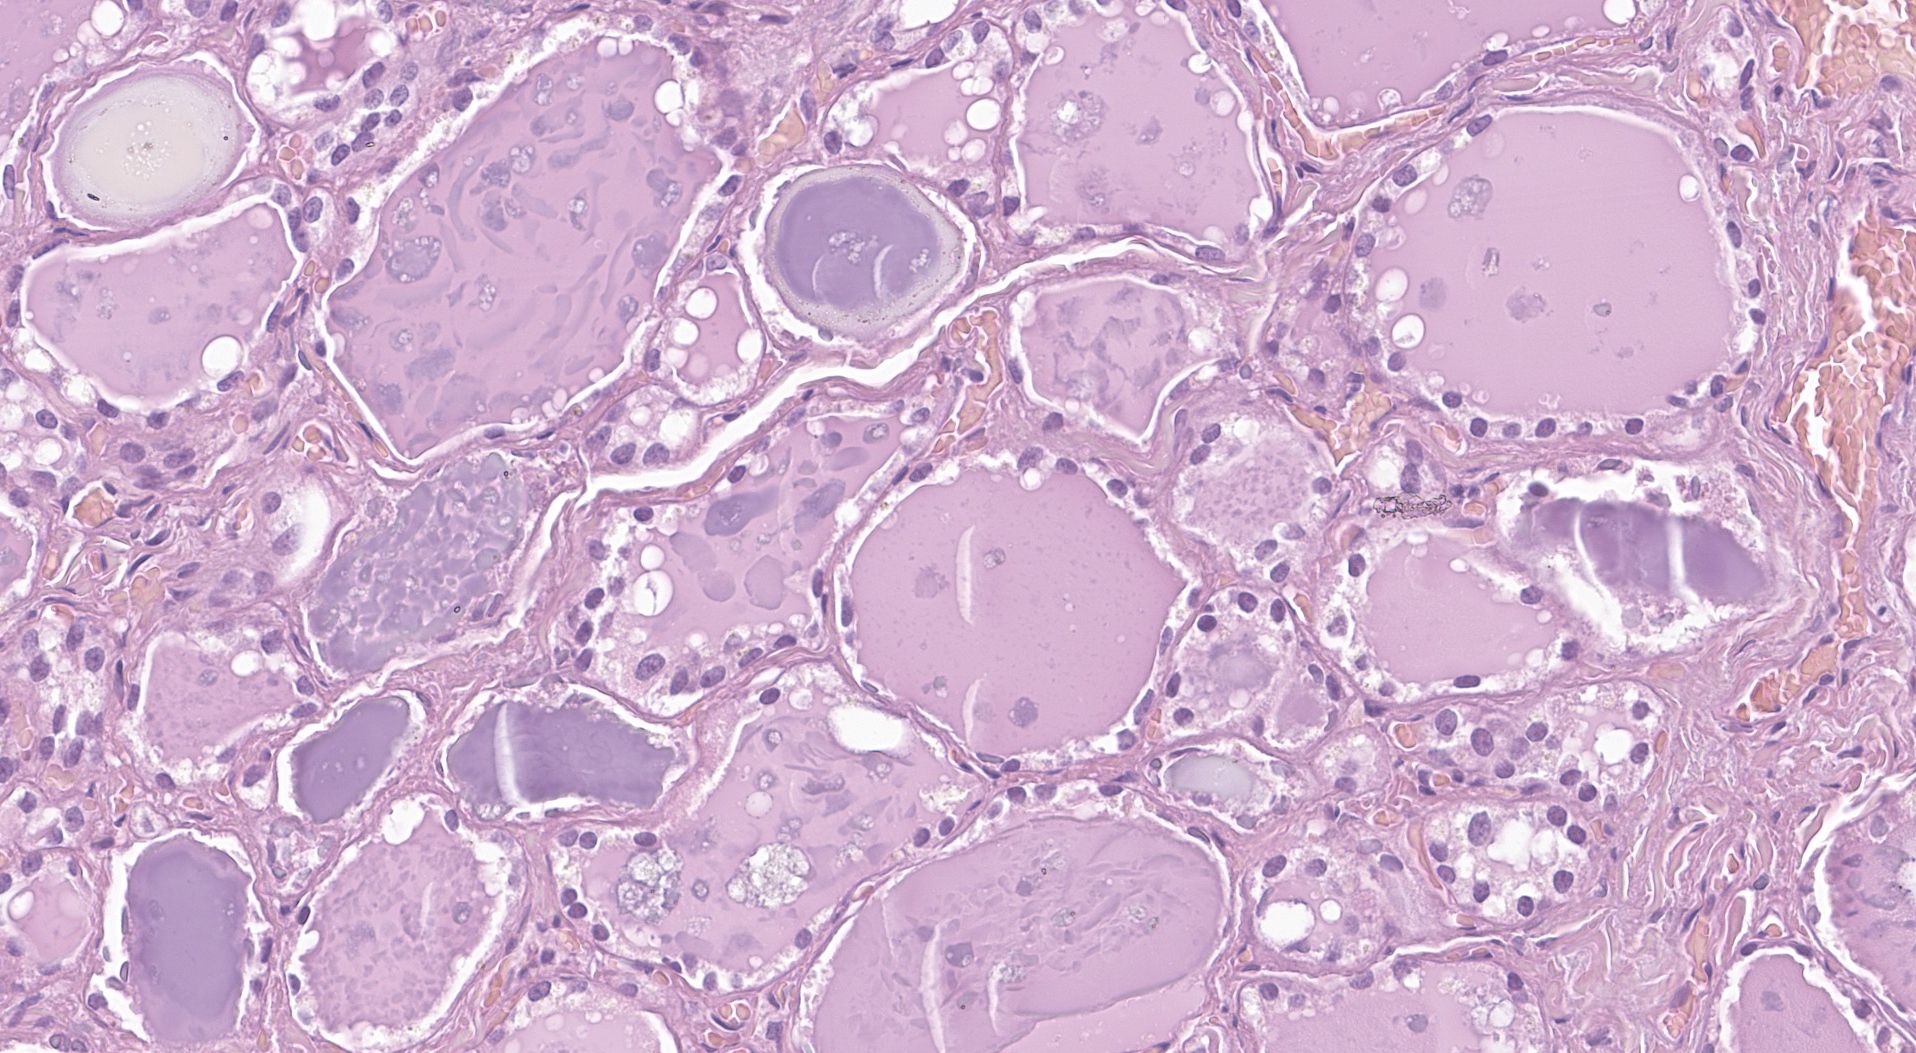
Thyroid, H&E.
Impression: thyroid tissue without features of papillary carcinoma.